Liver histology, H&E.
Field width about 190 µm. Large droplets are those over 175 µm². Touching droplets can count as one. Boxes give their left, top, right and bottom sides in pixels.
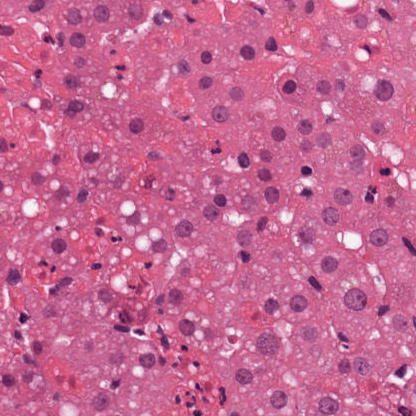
Fat droplets take up about 1.9% of the tissue in this field, only small droplets, about 30 in all.